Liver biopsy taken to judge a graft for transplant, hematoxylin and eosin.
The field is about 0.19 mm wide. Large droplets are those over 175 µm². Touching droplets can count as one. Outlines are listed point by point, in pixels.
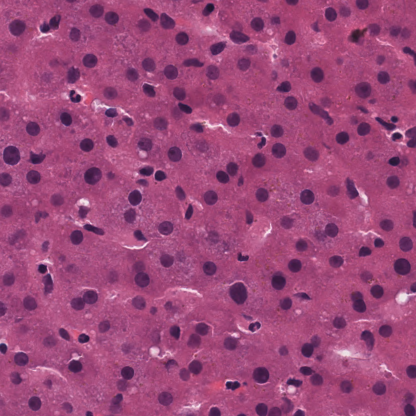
Fat droplets take up under 0.5% of the tissue in this field, only small droplets, 4 in all.